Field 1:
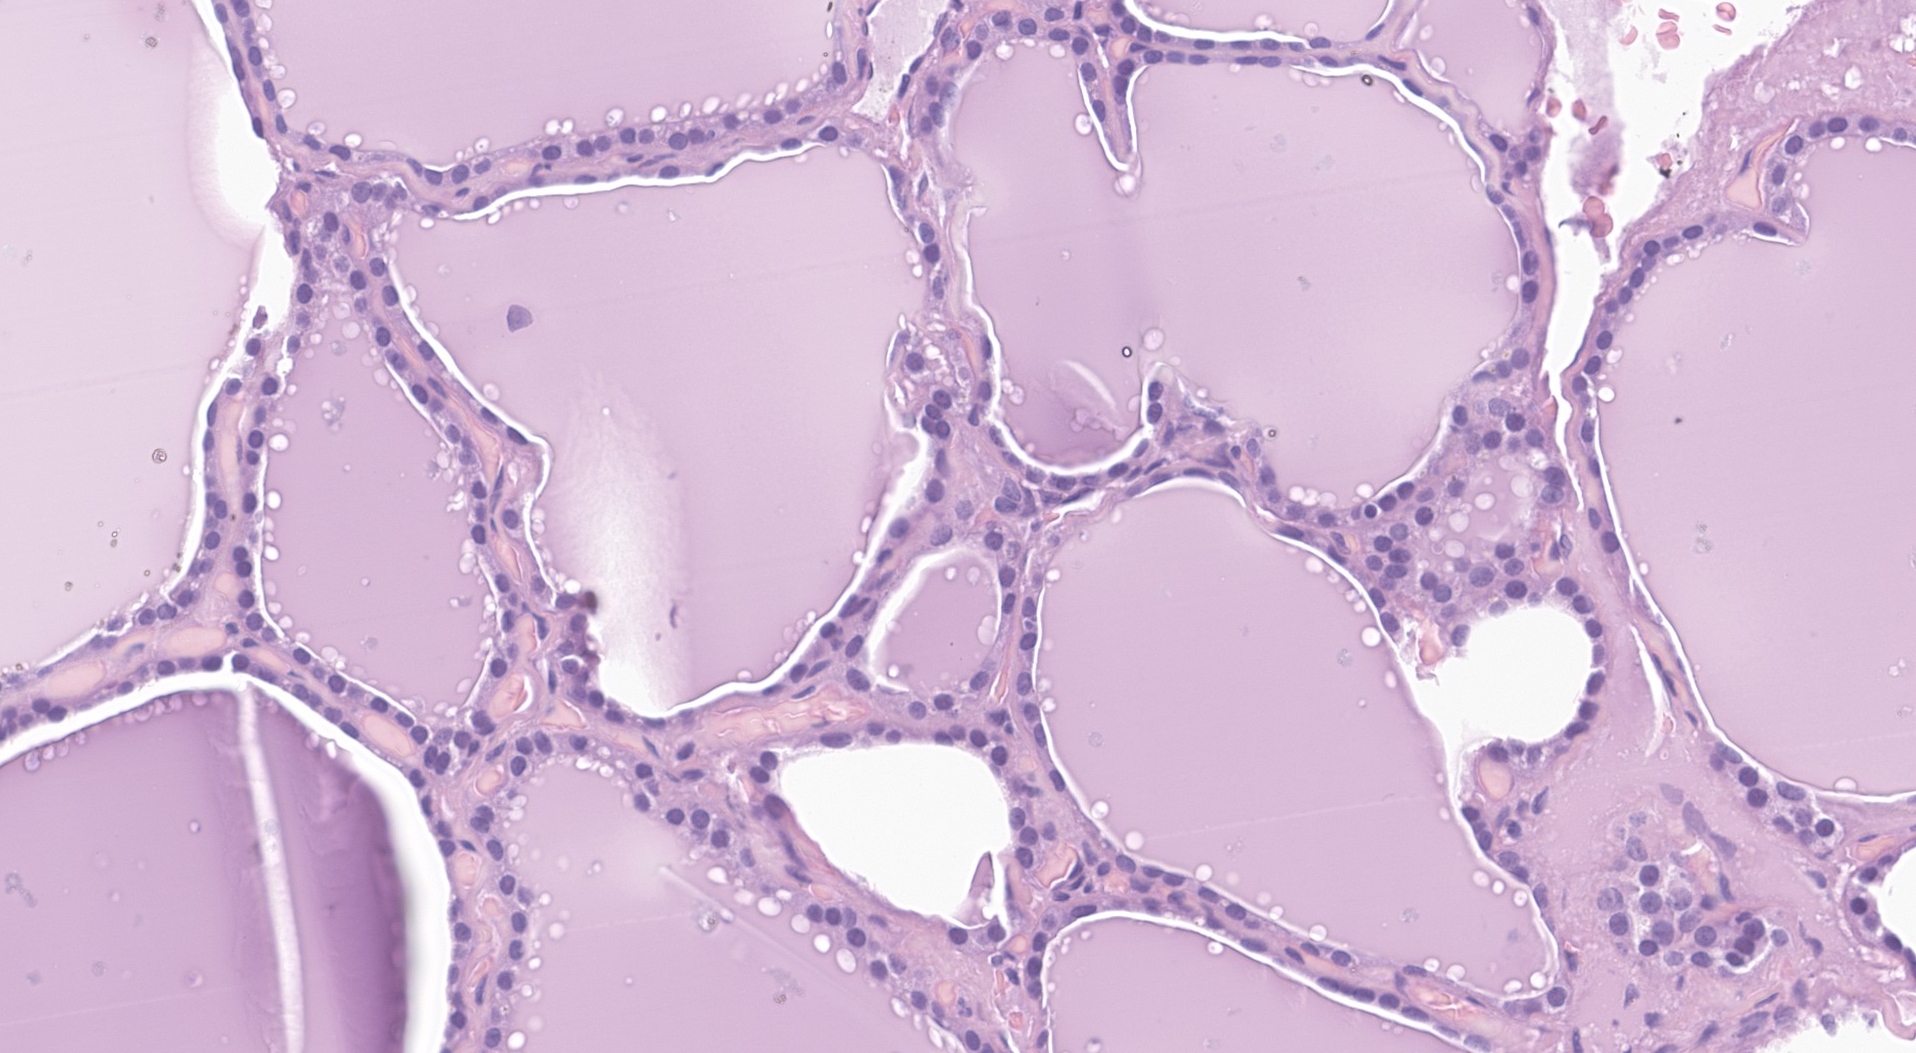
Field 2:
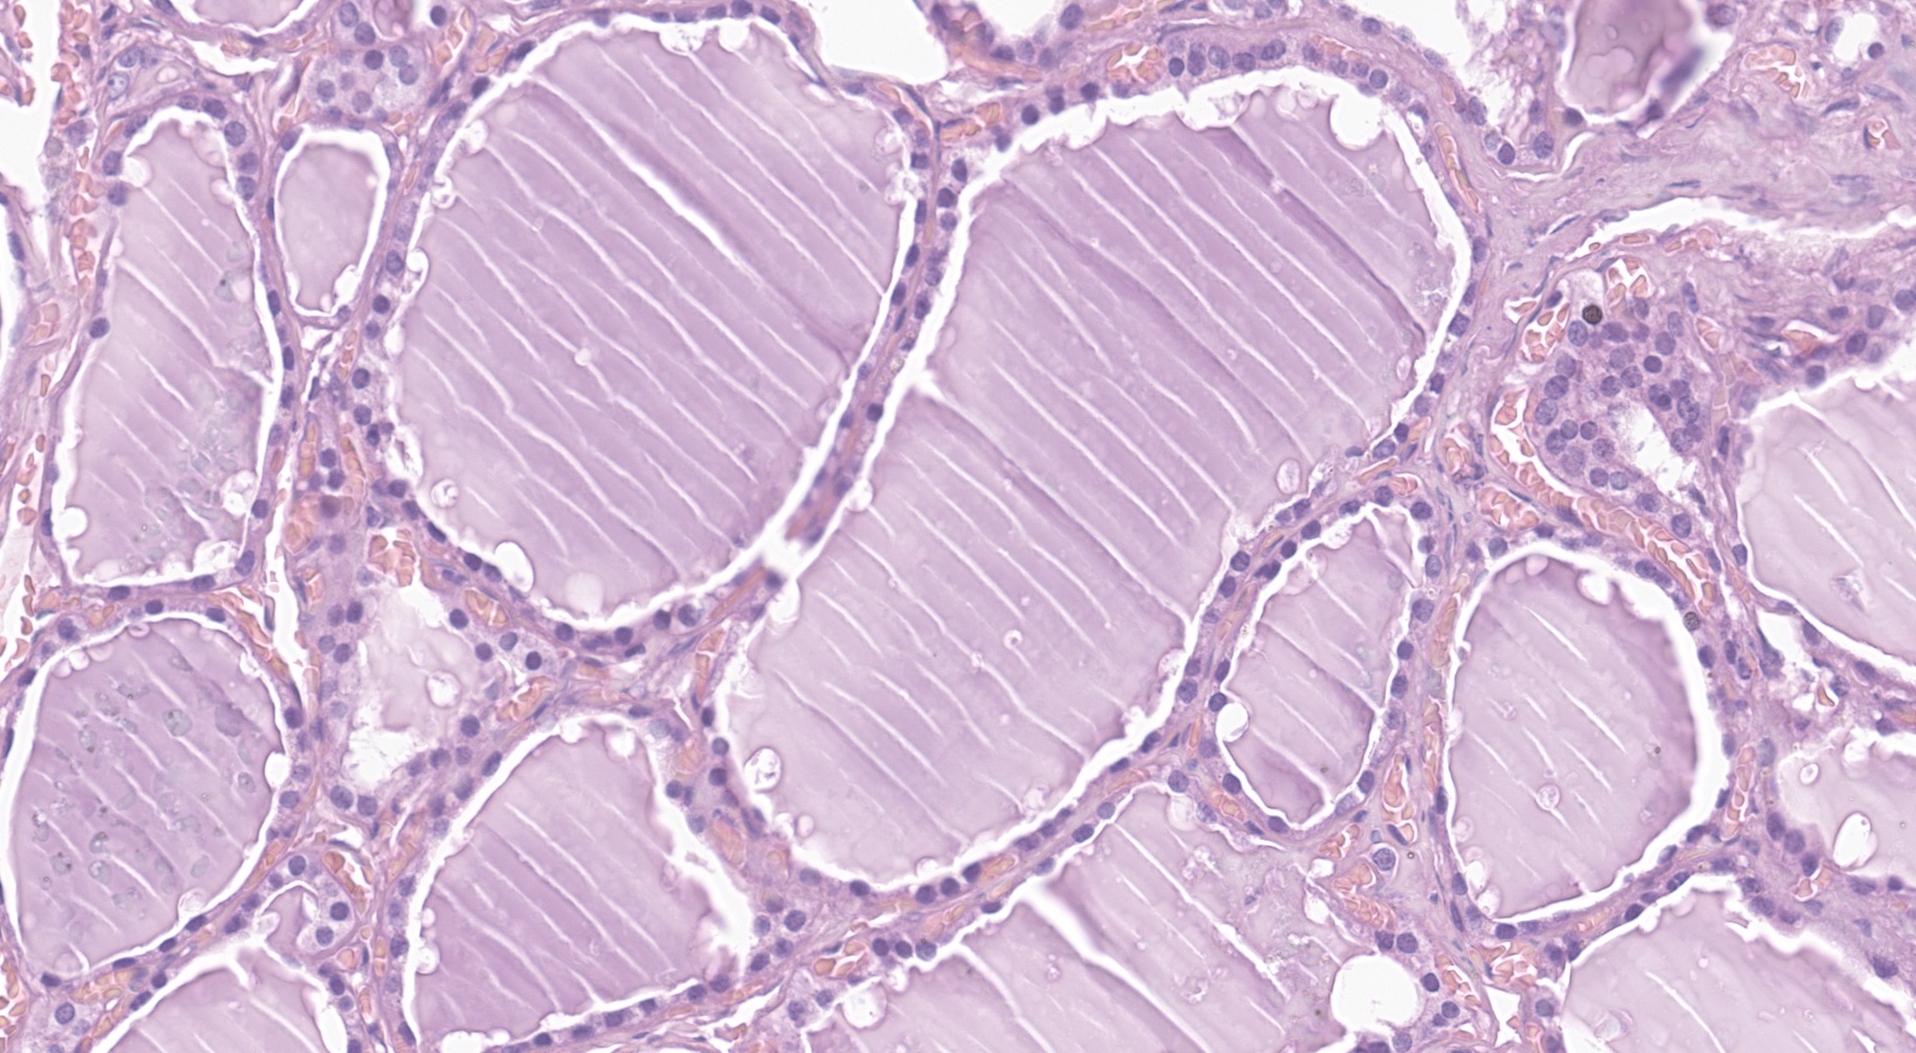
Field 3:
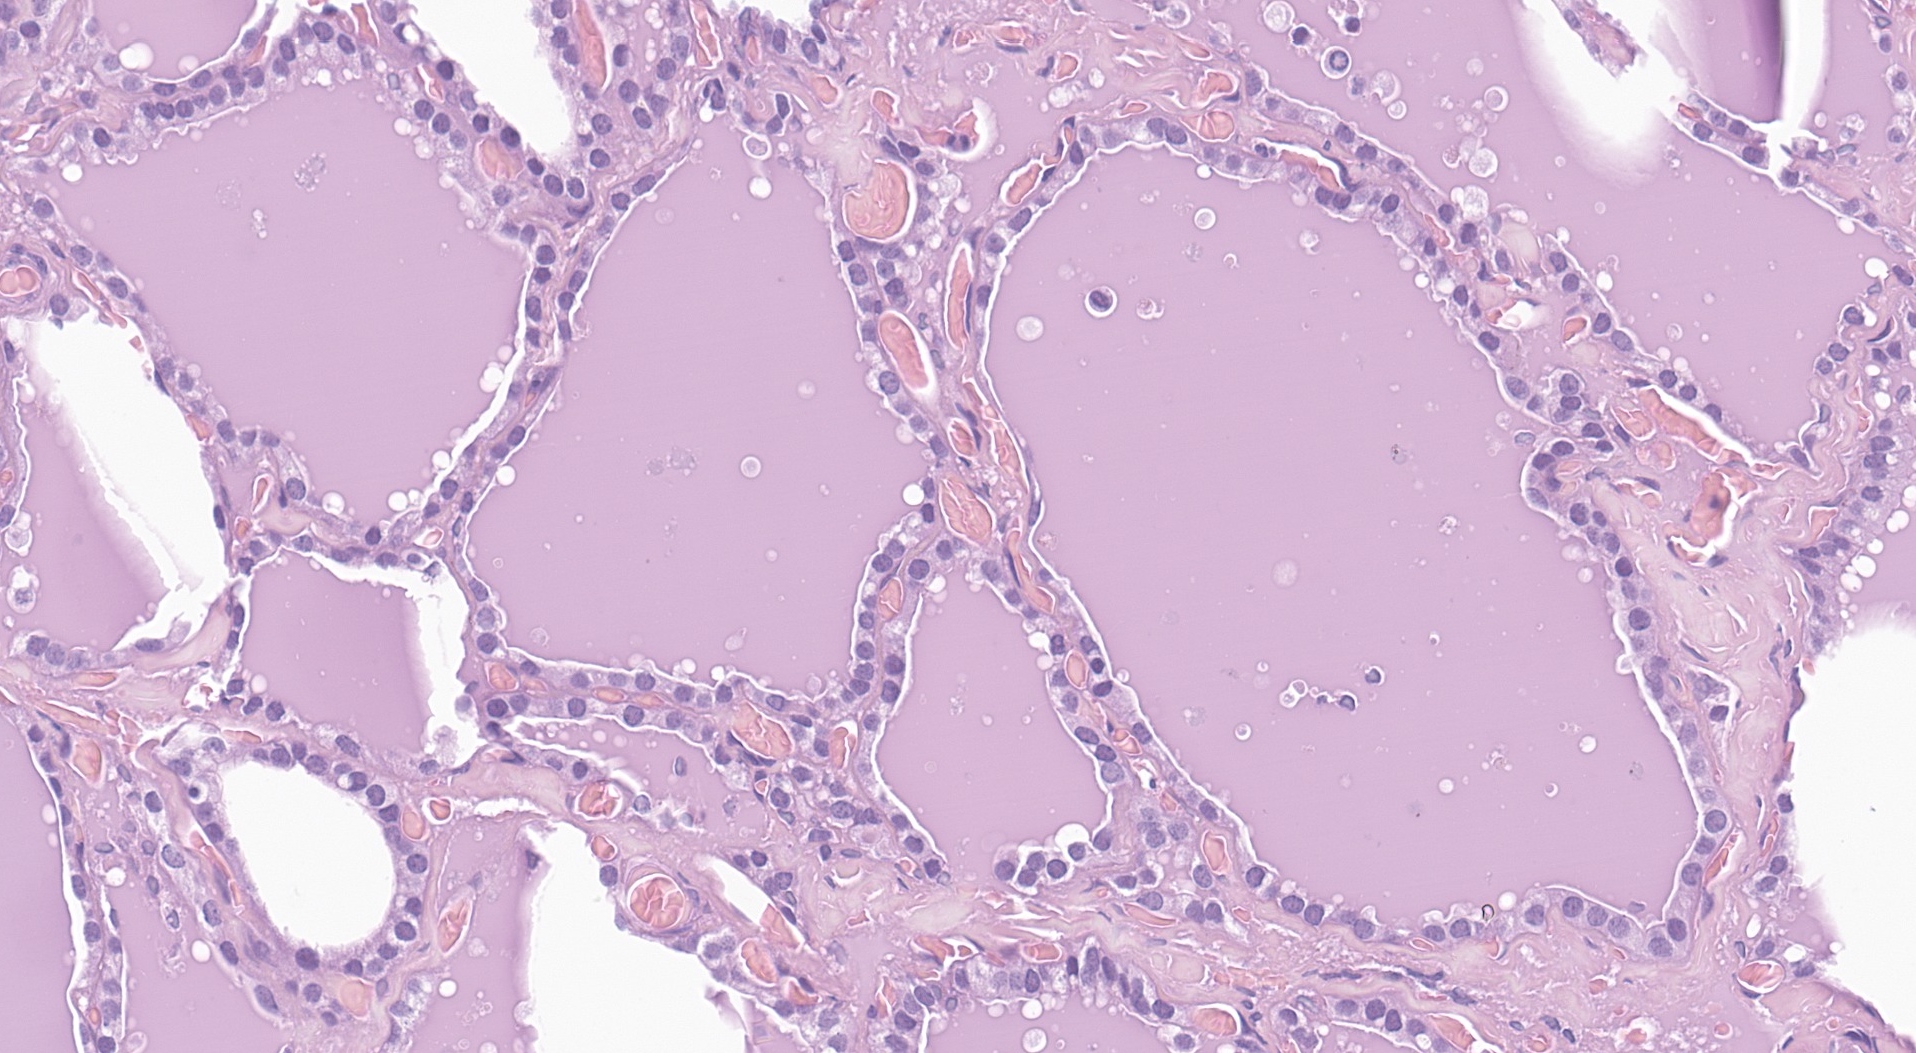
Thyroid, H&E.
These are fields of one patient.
There are no features of papillary thyroid carcinoma.